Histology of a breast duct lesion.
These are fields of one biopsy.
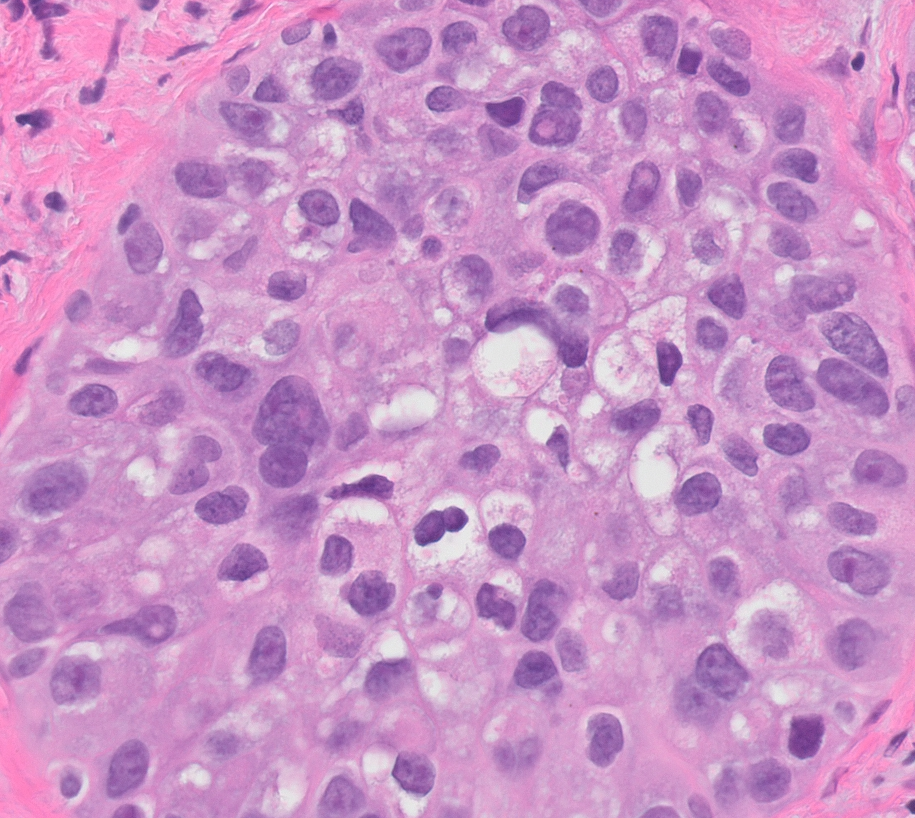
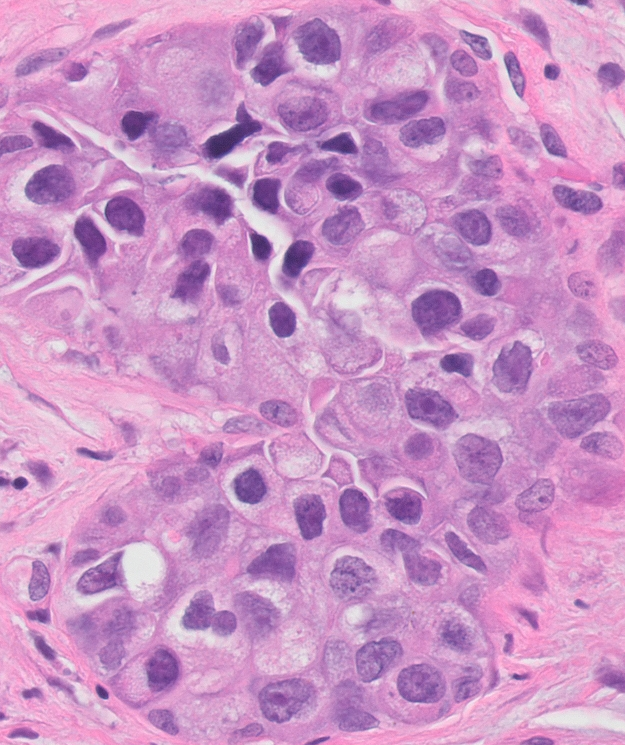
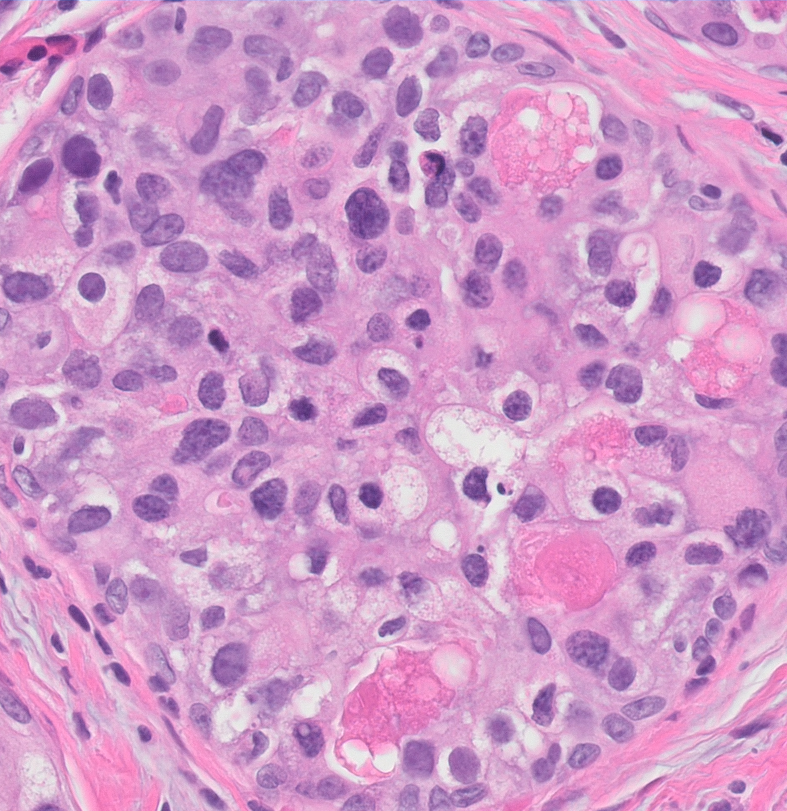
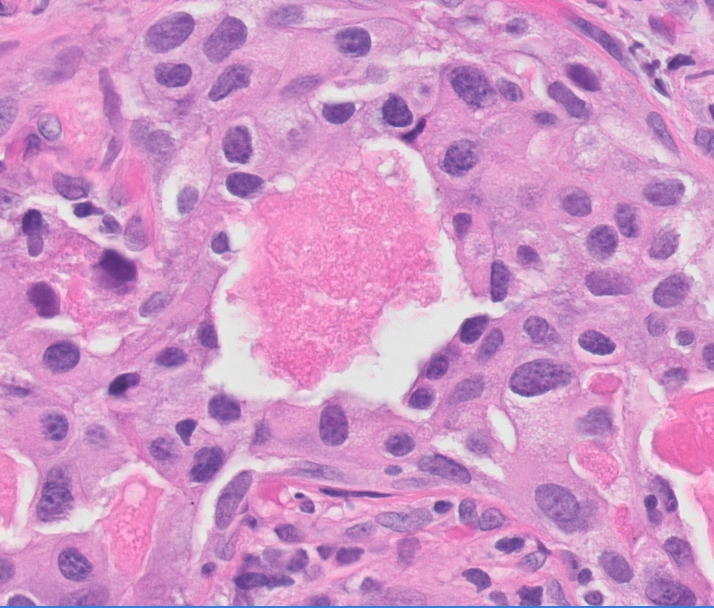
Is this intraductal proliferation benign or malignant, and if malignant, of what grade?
Malignant, in situ: ductal carcinoma in situ (DCIS).
High nuclear grade.